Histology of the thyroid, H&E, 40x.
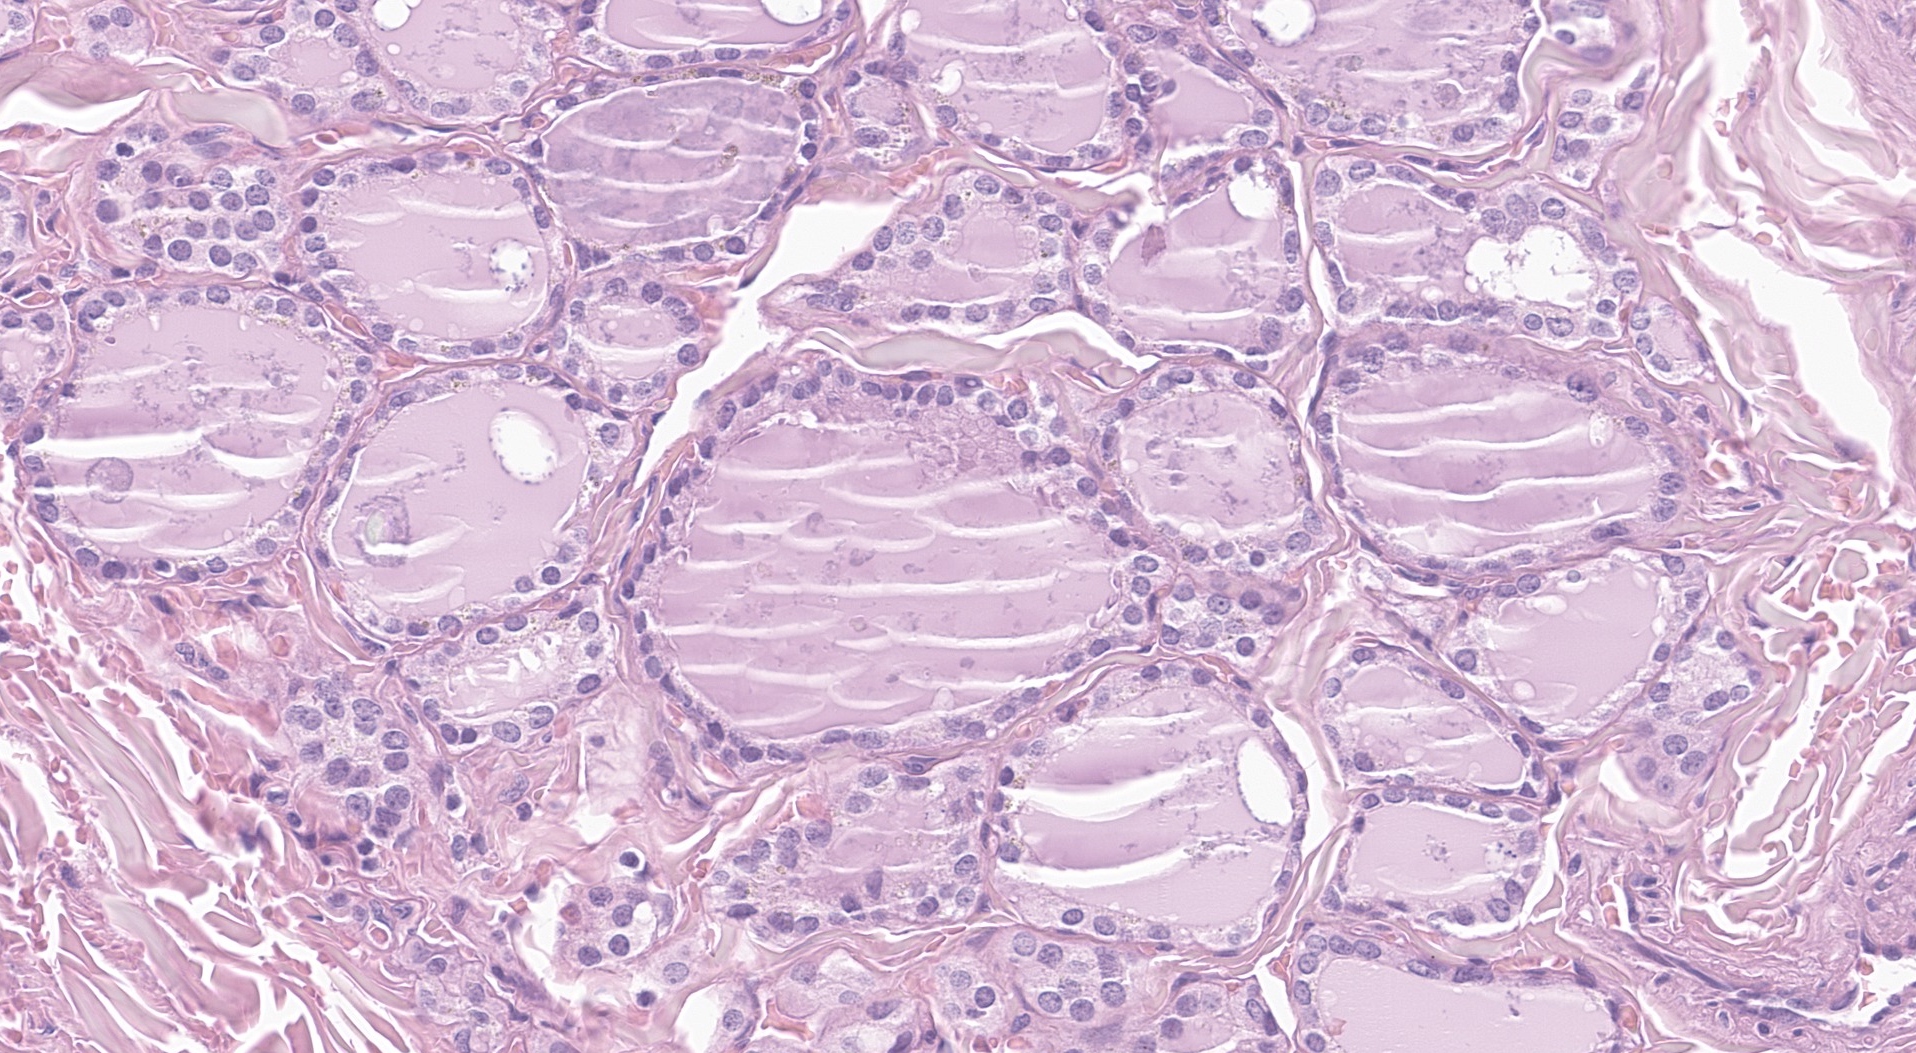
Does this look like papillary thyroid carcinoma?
No. Features of papillary thyroid carcinoma are not seen.